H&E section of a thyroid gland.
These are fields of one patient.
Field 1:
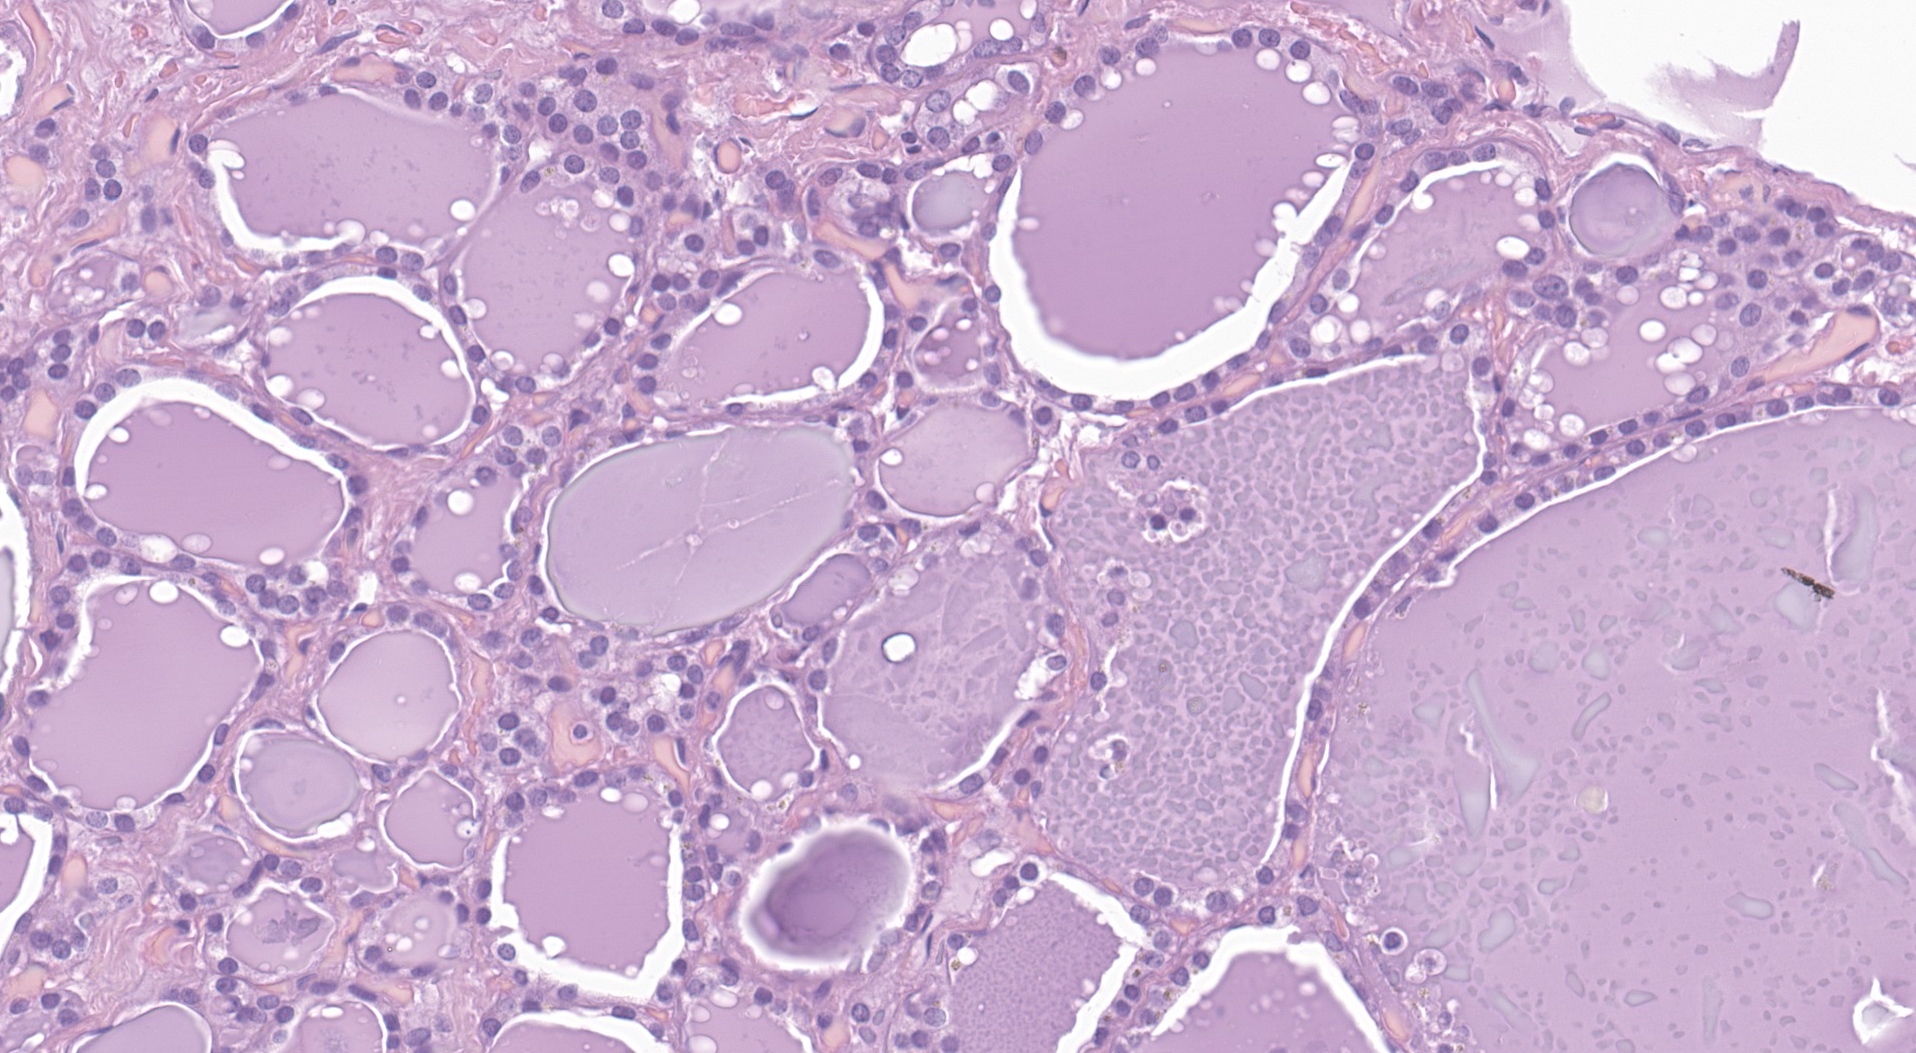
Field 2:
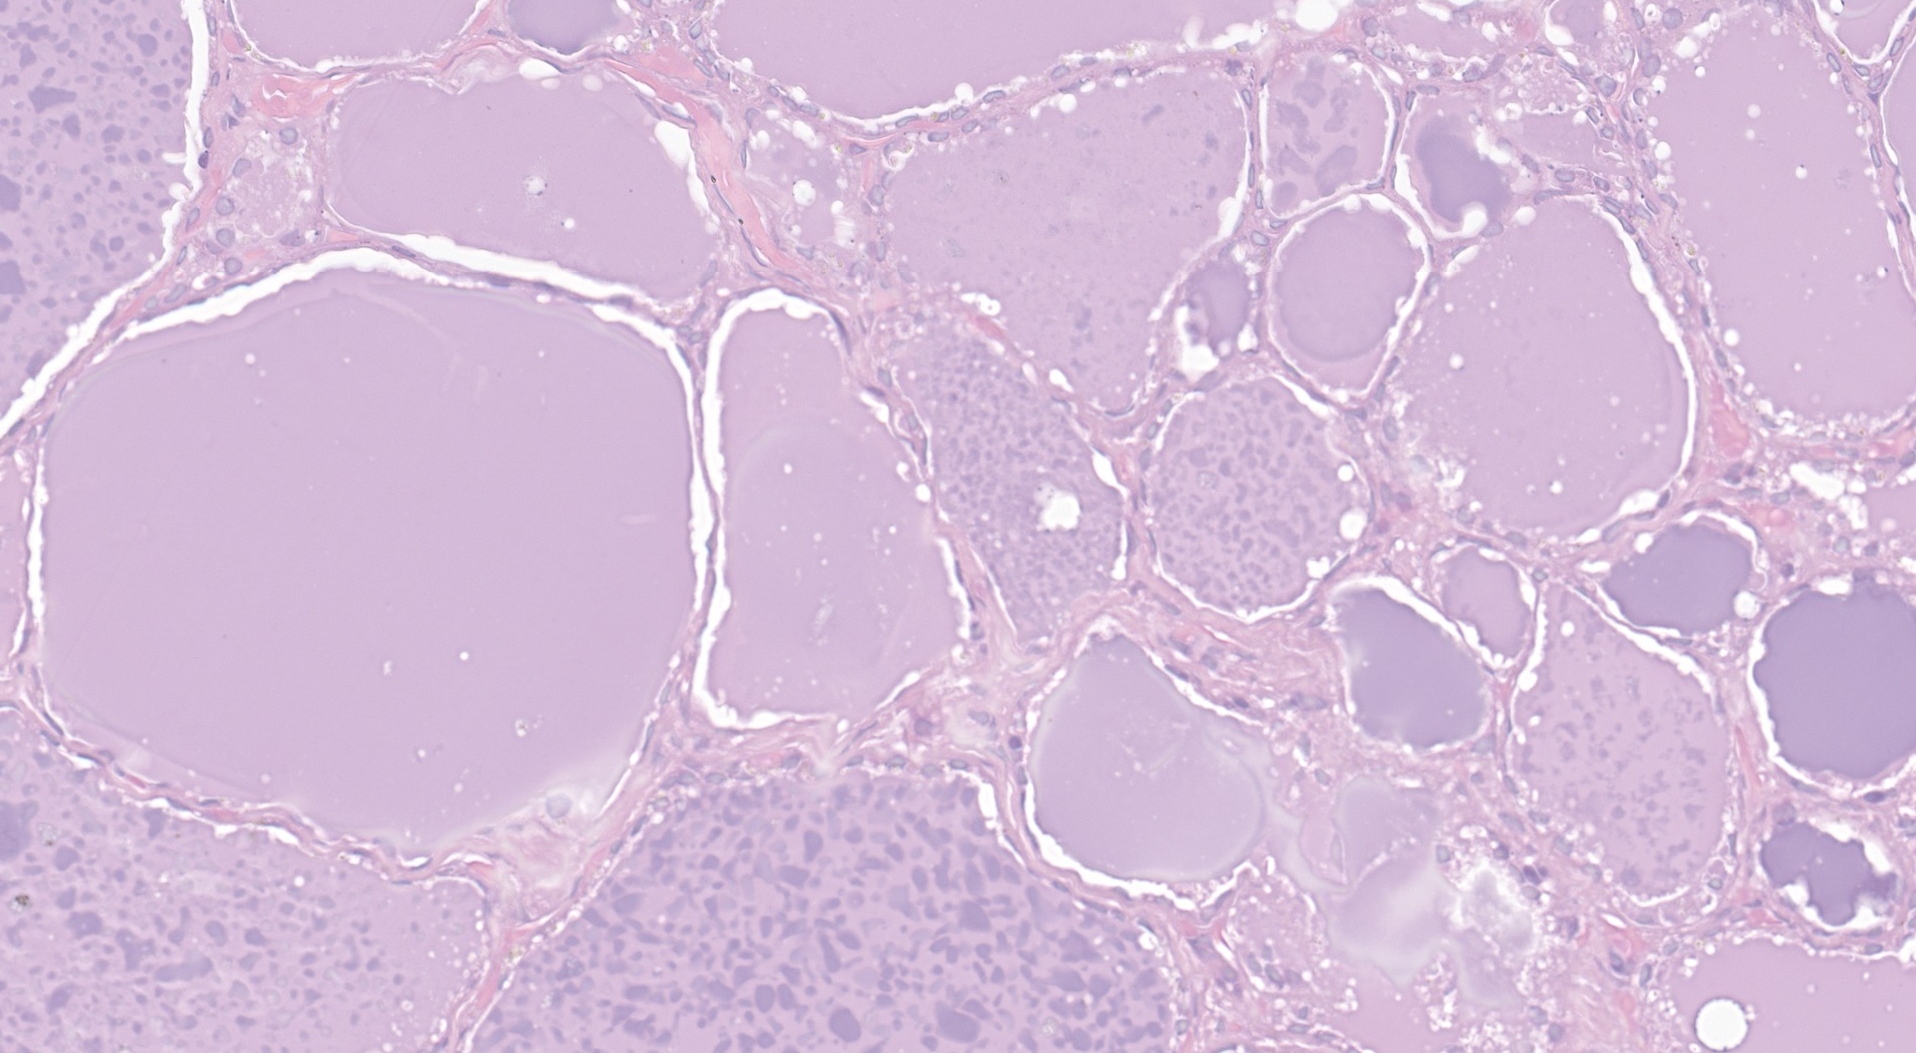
Field 1: no features of papillary thyroid carcinoma.
Field 2: no features of papillary thyroid carcinoma.